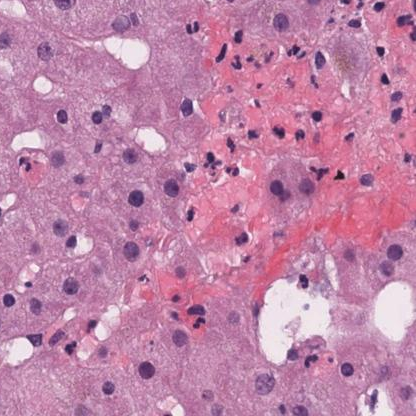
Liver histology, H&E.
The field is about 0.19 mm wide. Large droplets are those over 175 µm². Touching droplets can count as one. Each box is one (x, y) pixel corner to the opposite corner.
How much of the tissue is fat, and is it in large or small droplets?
About 2.9%.
A mix of large and small droplets: 2 large droplets (about 1.5% of the tissue) and 12 small droplets.
The large droplets:
(104, 38) to (148, 70)
(377, 282) to (410, 340)